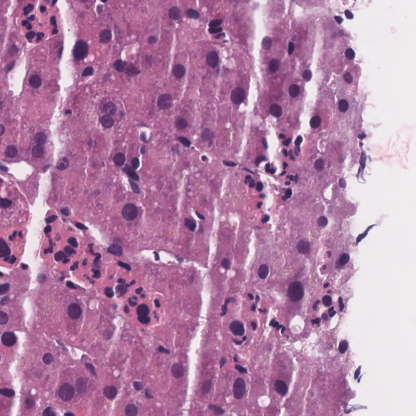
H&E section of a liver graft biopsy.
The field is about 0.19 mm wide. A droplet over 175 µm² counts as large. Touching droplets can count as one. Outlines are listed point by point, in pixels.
Fat droplets take up under 0.5% of the tissue in this field, only small droplets, 4 in all.